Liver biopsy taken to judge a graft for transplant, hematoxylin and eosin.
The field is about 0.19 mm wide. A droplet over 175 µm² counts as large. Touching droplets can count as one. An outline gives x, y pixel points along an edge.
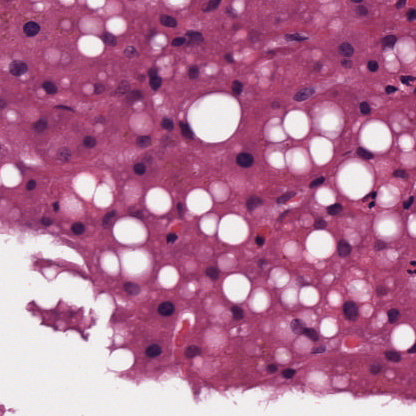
Fat droplets take up about 17% of the tissue in this field, mostly small droplets by area: 5 large fat droplets (about 5% of the tissue) and about 80 small fat droplets.
The large fat droplets:
231,187 221,181 216,181 210,183 206,187 206,192 205,193 202,191 195,192 191,194 186,199 186,201 188,204 188,206 193,212 205,211 209,209 211,206 211,202 212,201 220,201 224,199
224,92 208,93 202,95 195,100 192,106 191,115 189,118 189,125 194,138 200,142 218,143 227,137 231,132 236,116 236,107 233,100
228,311 223,311 219,316 216,316 214,319 209,319 209,323 205,326 202,331 202,341 204,345 204,350 206,351 206,355 212,355 213,356 208,358 195,357 194,358 194,369 198,374 207,381 209,381 210,377 214,373 219,360 219,356 213,356 212,355 213,354 221,354 224,351 227,350 227,339 226,338 227,337 227,330 226,329 229,326 230,322 230,315
331,104 324,104 316,107 311,113 309,119 298,108 290,110 286,114 284,119 285,129 290,135 295,138 300,138 304,136 307,132 309,122 310,121 312,123 315,131 320,135 310,141 310,151 318,161 328,161 332,155 332,146 330,140 326,135 332,134 338,129 340,125 340,119 337,109 335,106
347,159 339,165 335,171 335,179 345,197 358,199 370,190 370,178 372,176 372,173 364,162 355,158